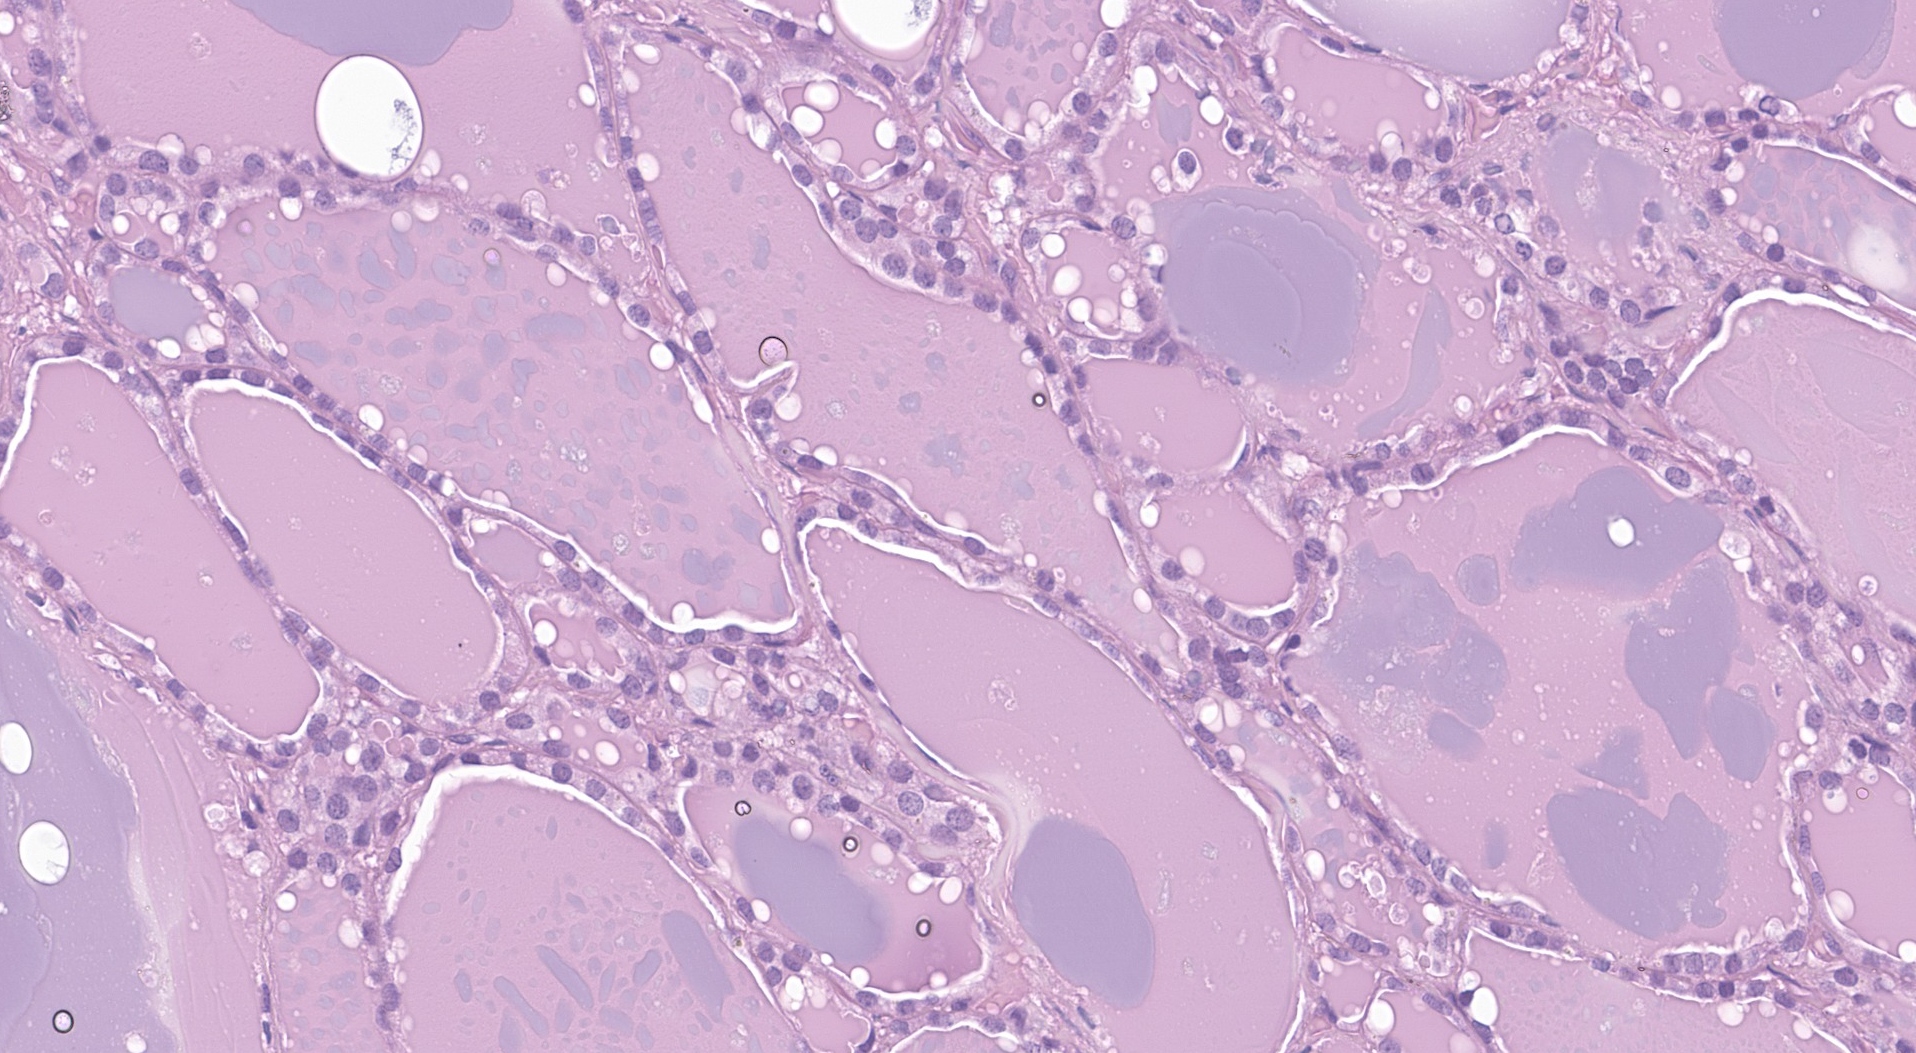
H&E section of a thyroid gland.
Impression: no features of papillary thyroid carcinoma.